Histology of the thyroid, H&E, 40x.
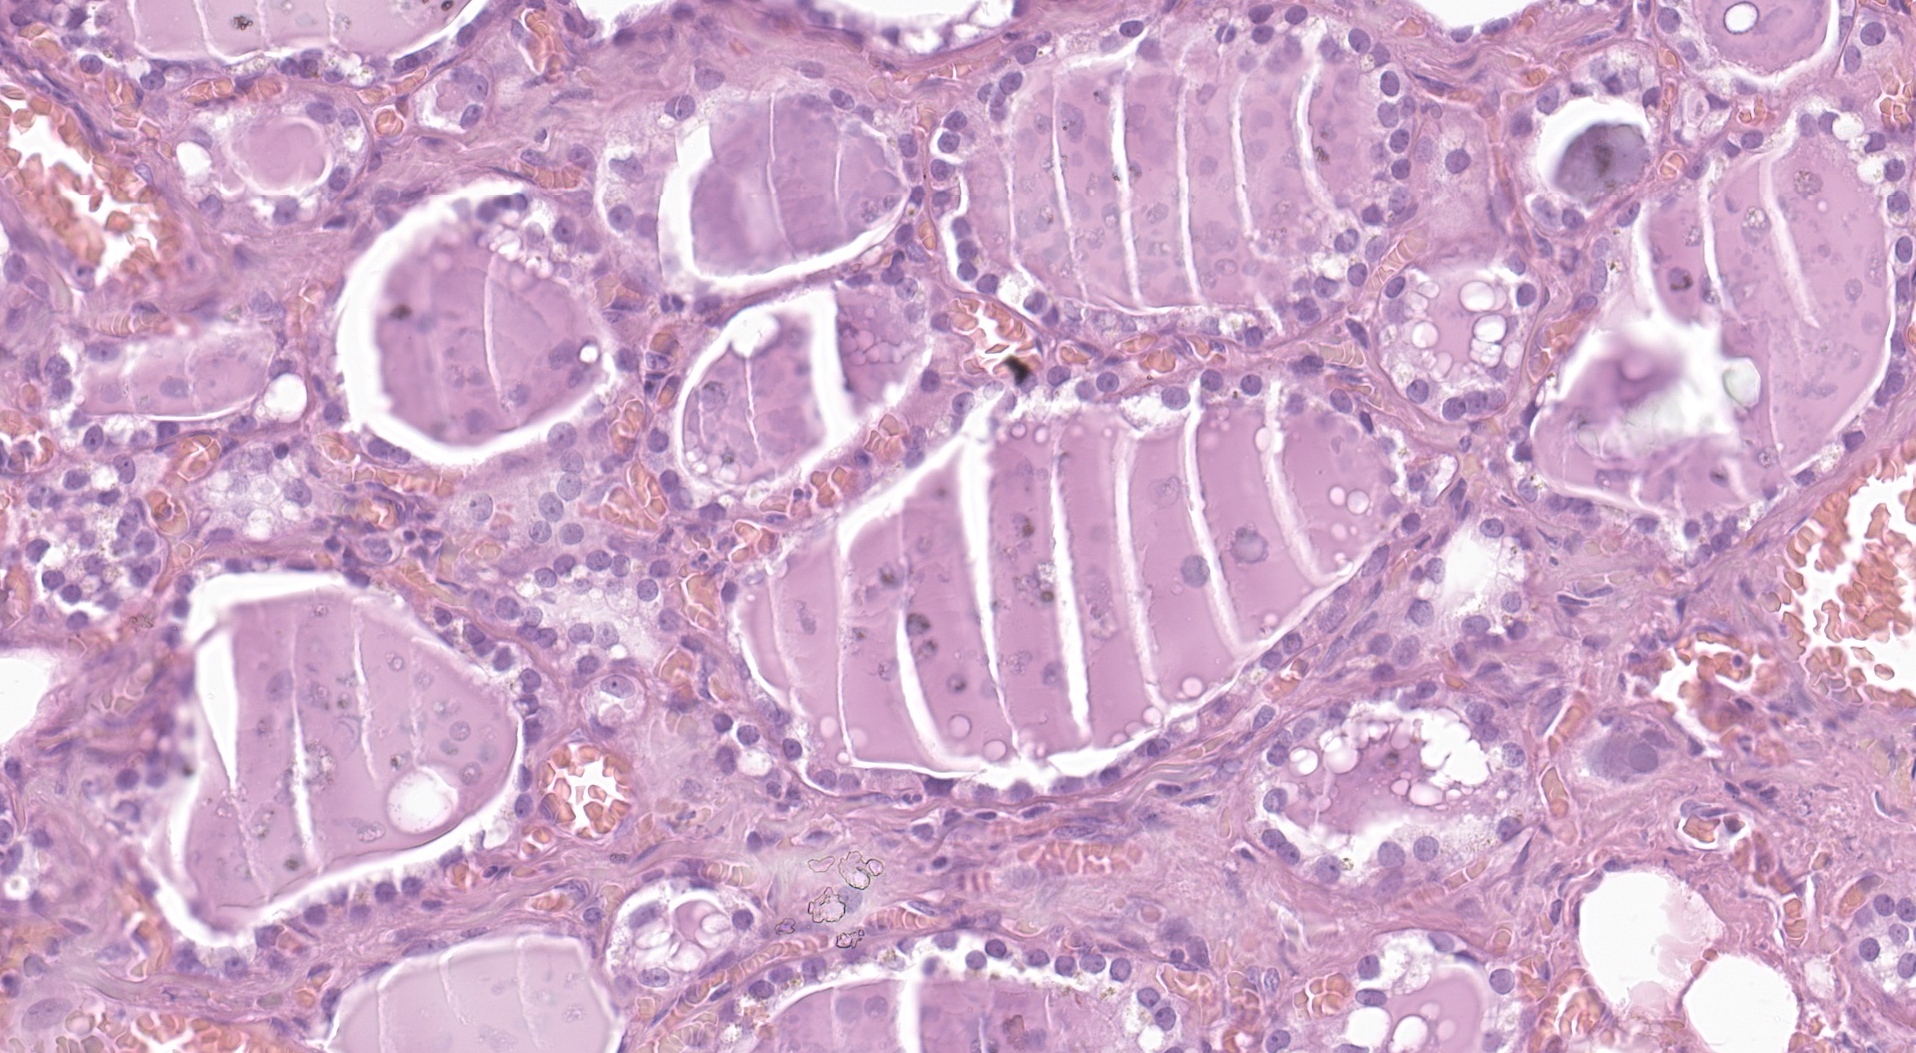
Findings: thyroid tissue without features of papillary carcinoma.